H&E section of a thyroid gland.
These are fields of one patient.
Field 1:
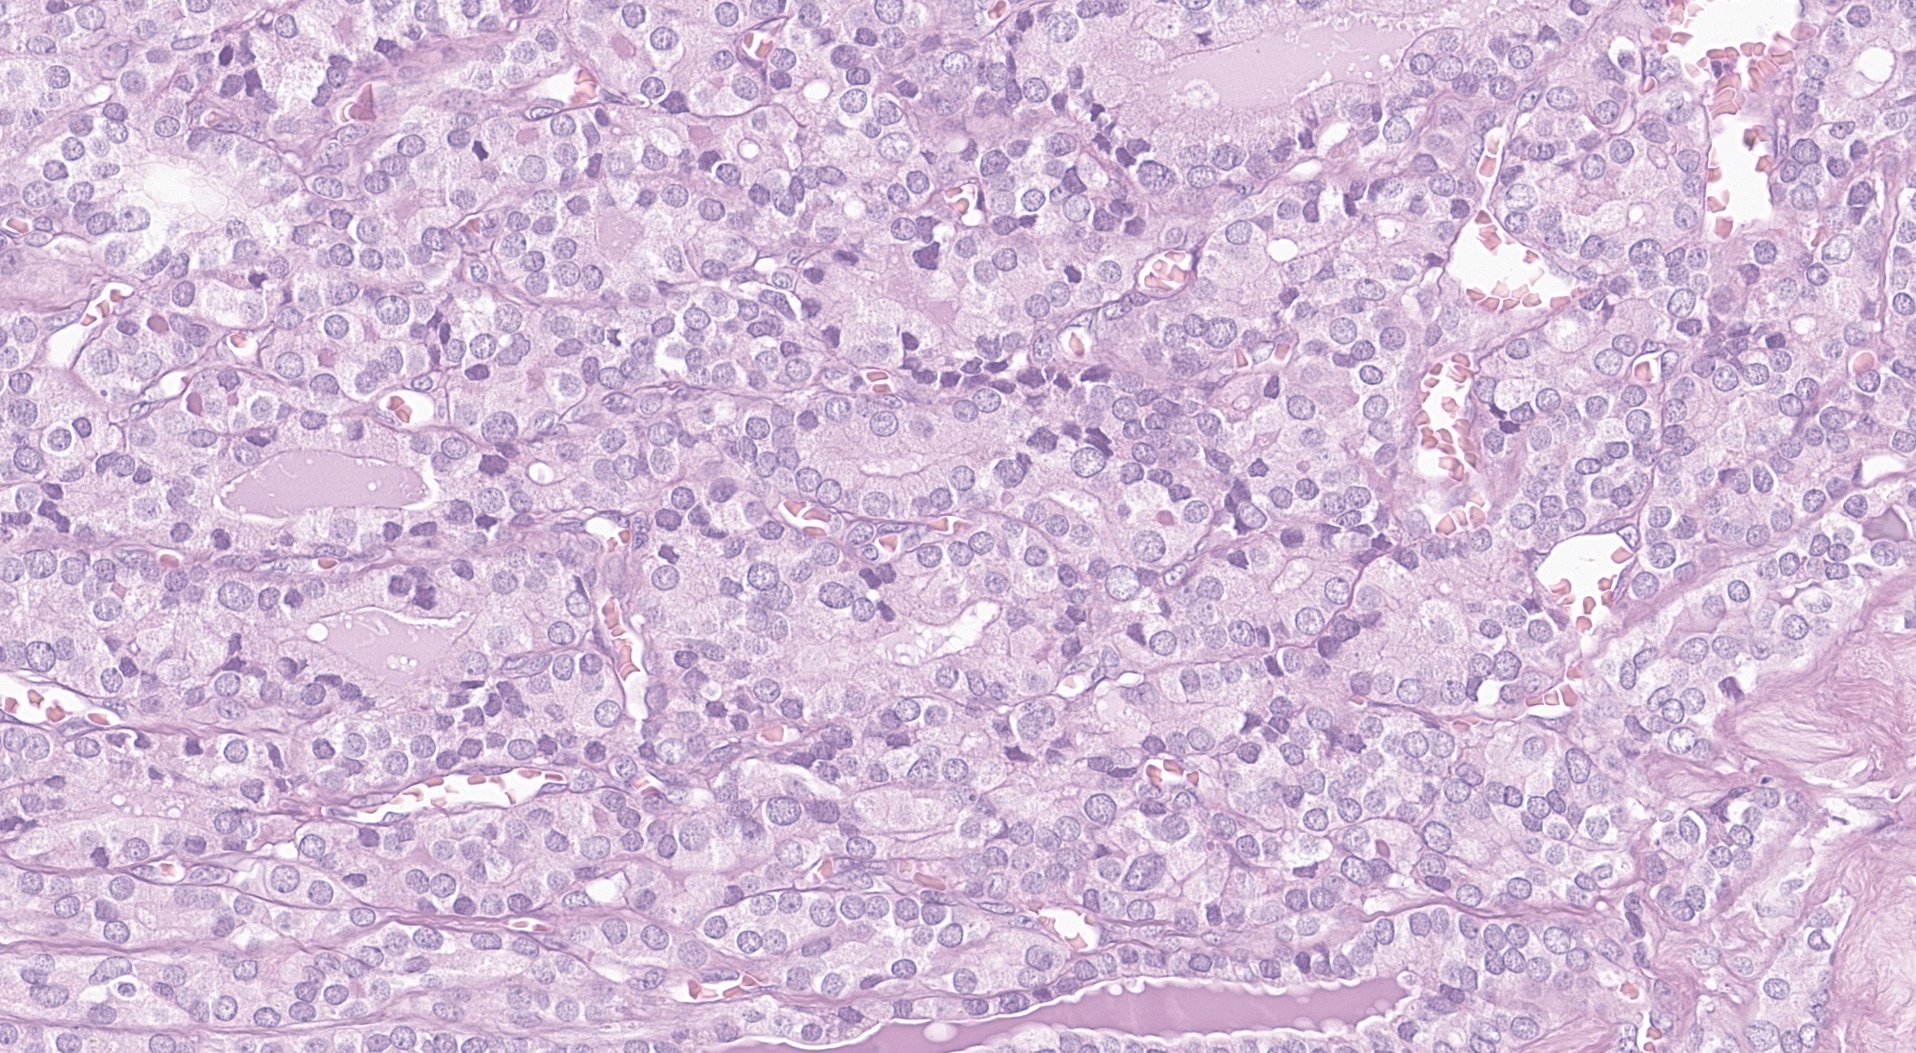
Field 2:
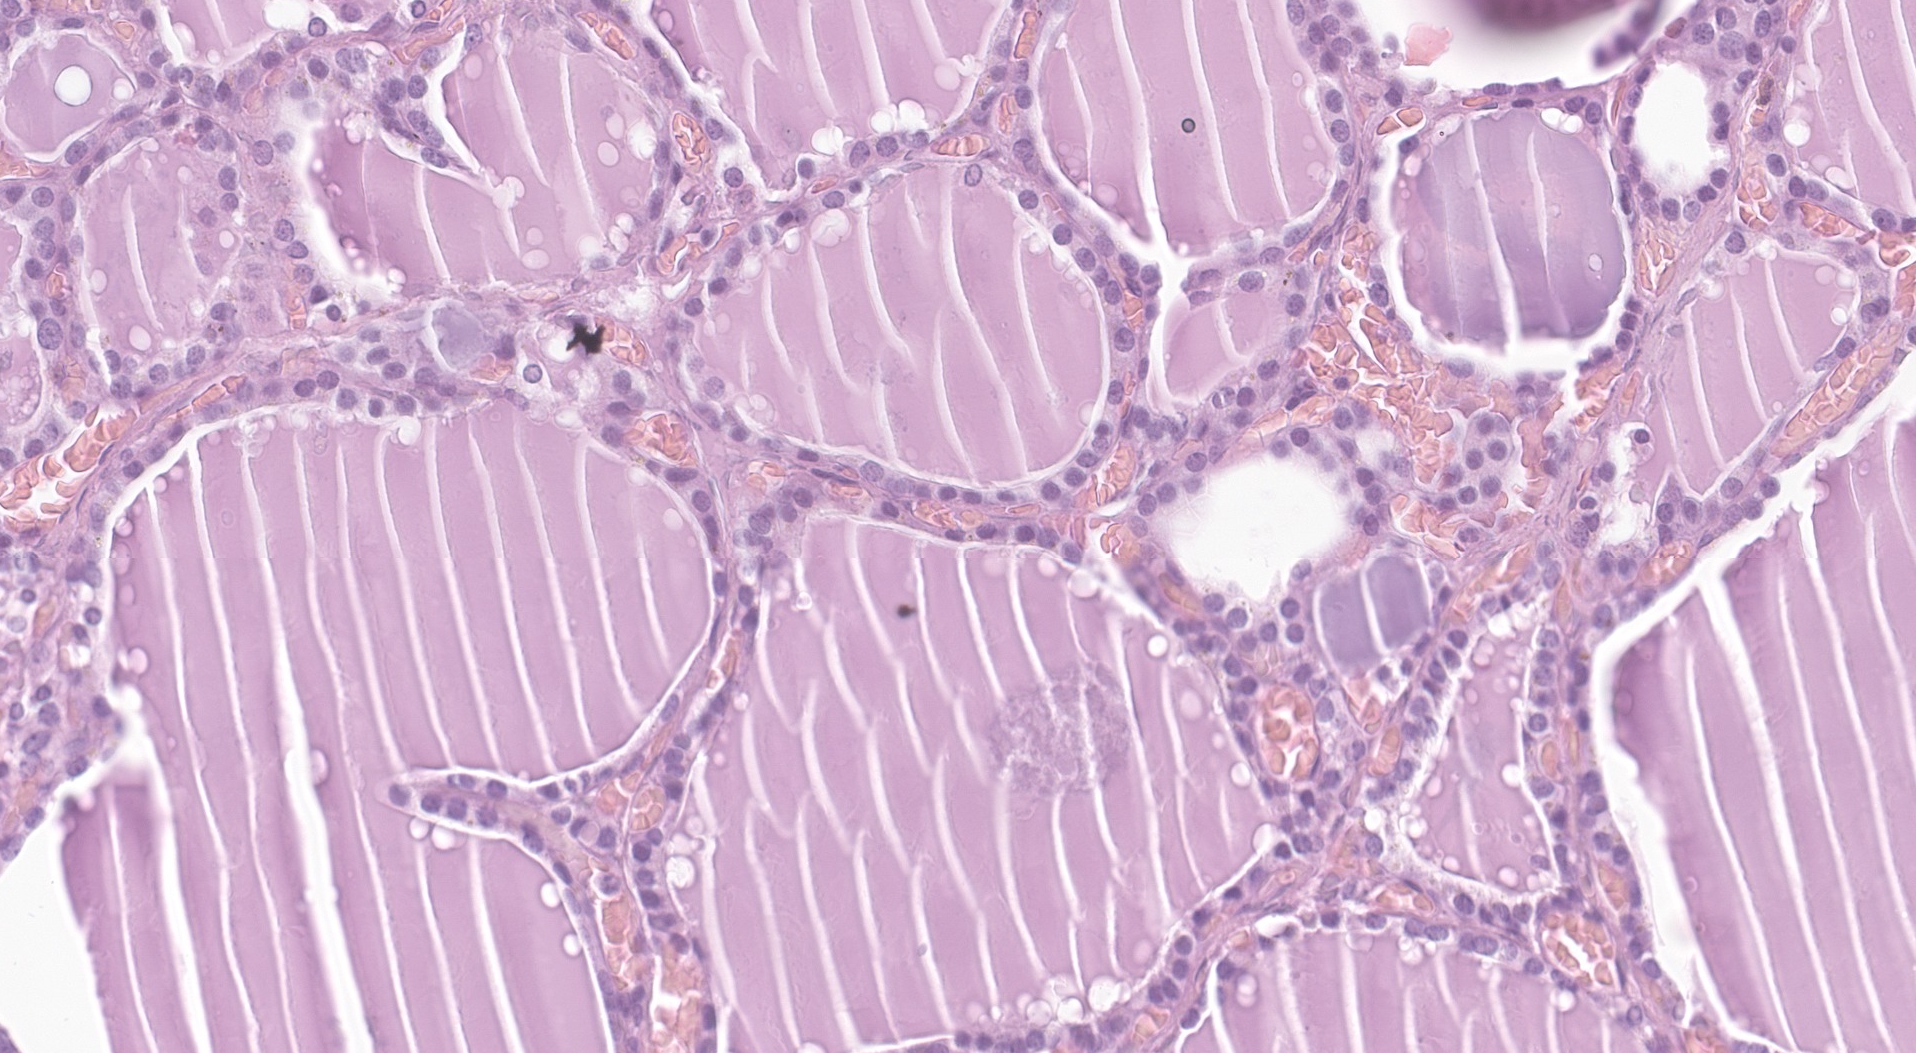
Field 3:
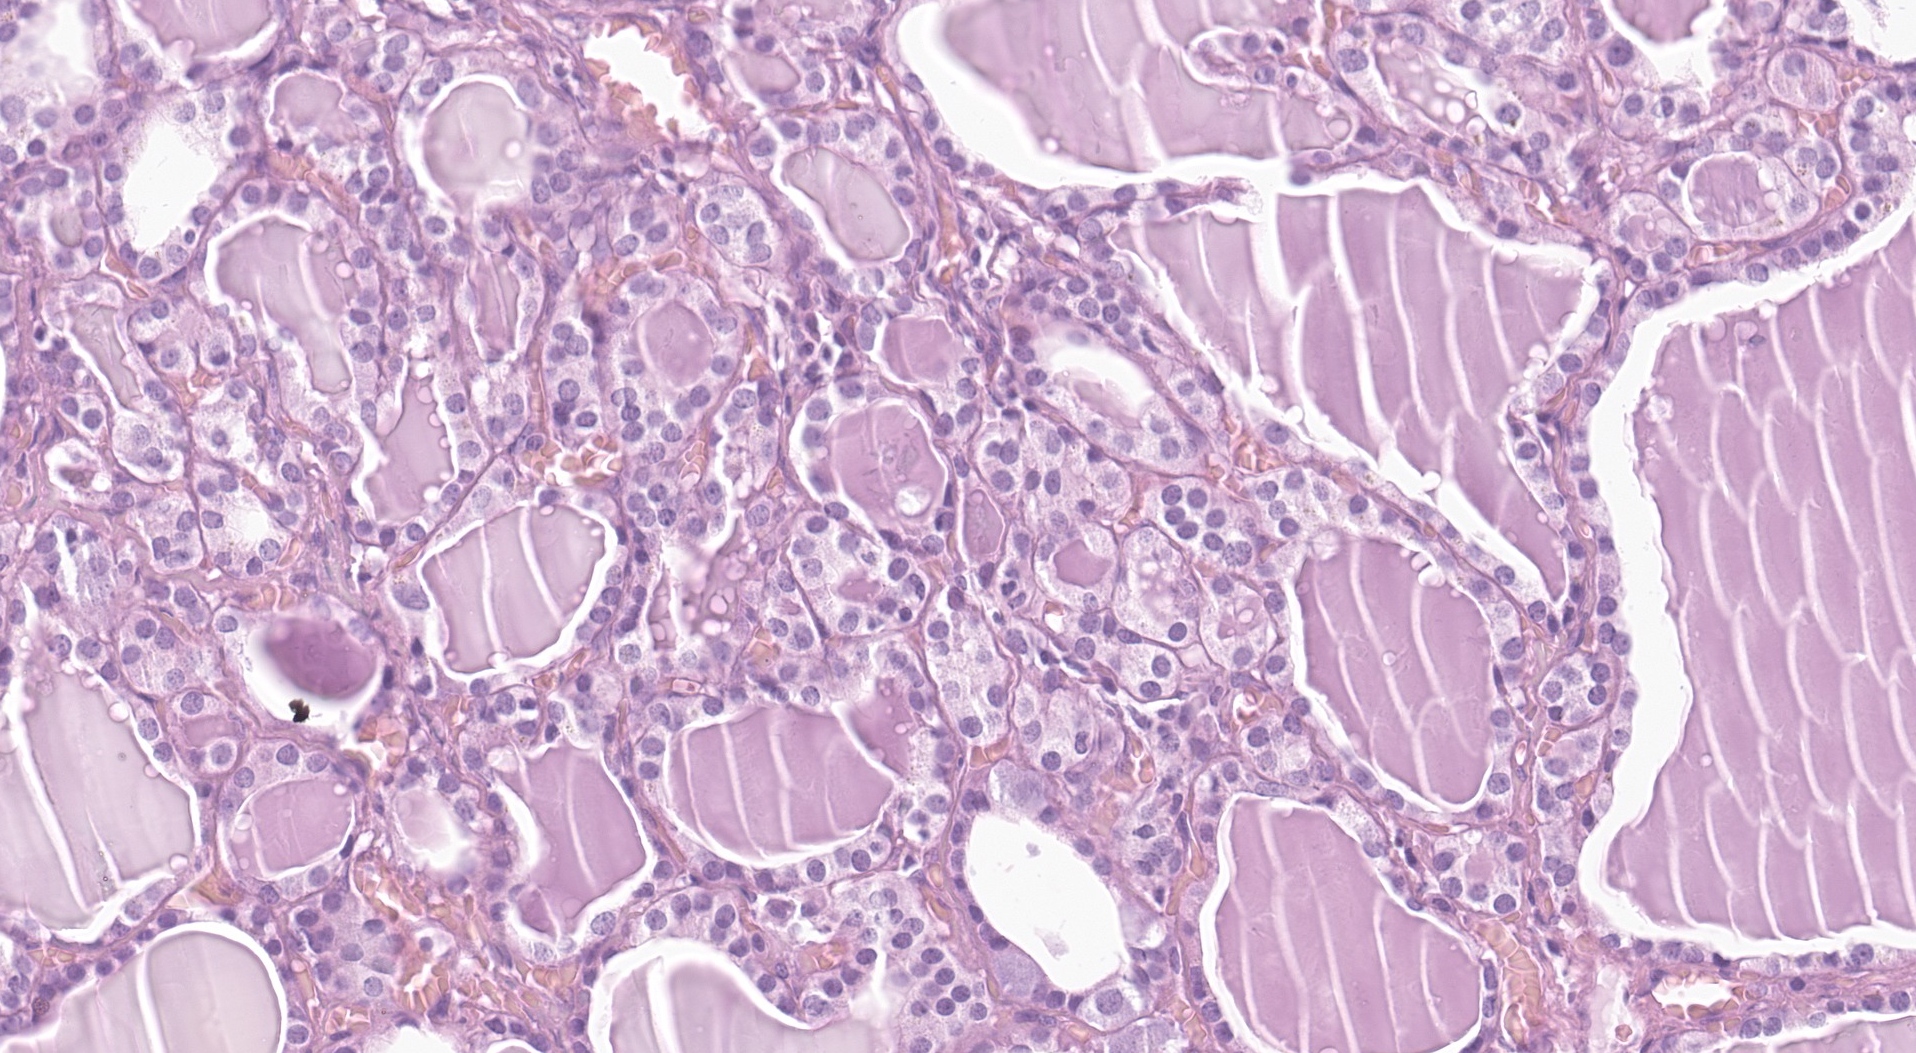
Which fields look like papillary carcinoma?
Field 1.